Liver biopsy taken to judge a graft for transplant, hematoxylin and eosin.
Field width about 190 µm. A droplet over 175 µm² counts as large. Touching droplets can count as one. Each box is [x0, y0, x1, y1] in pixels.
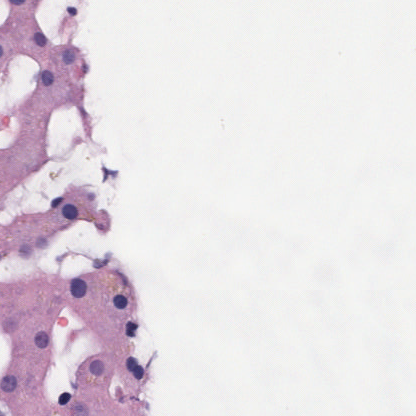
No steatosis in this field.